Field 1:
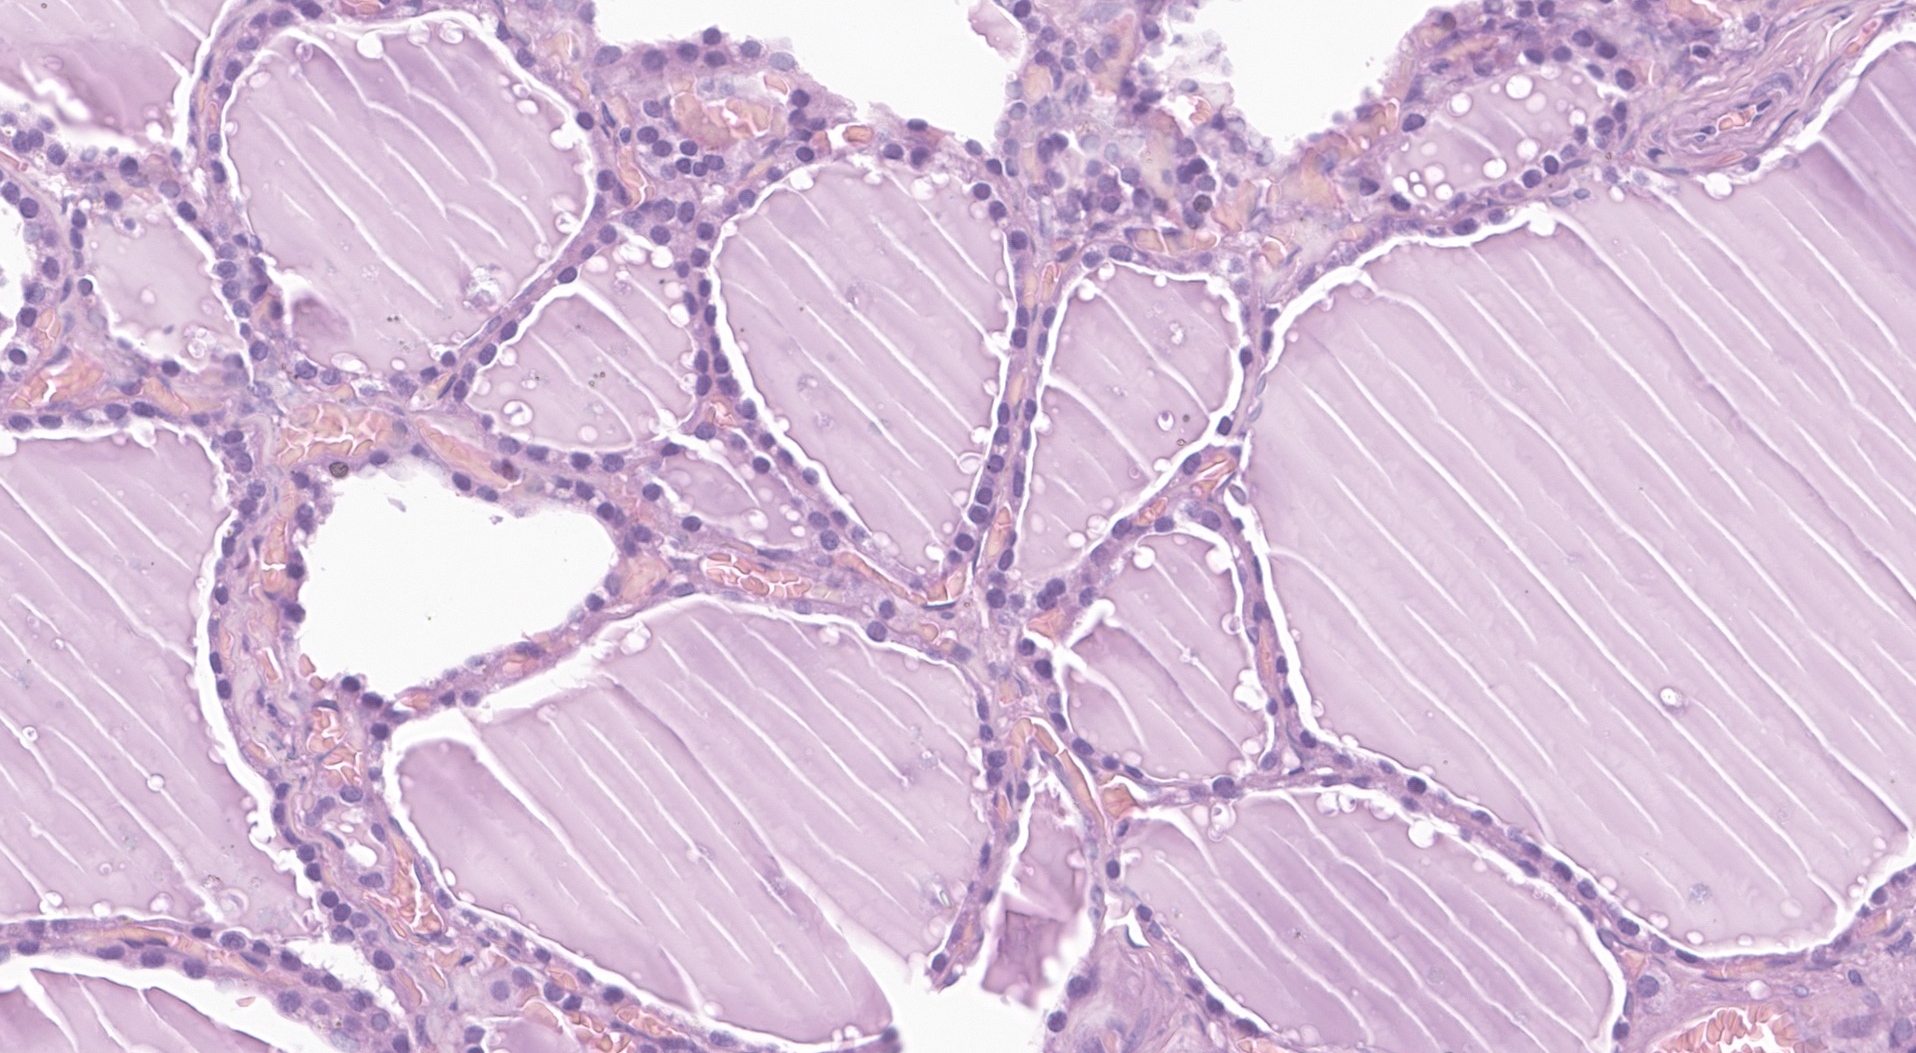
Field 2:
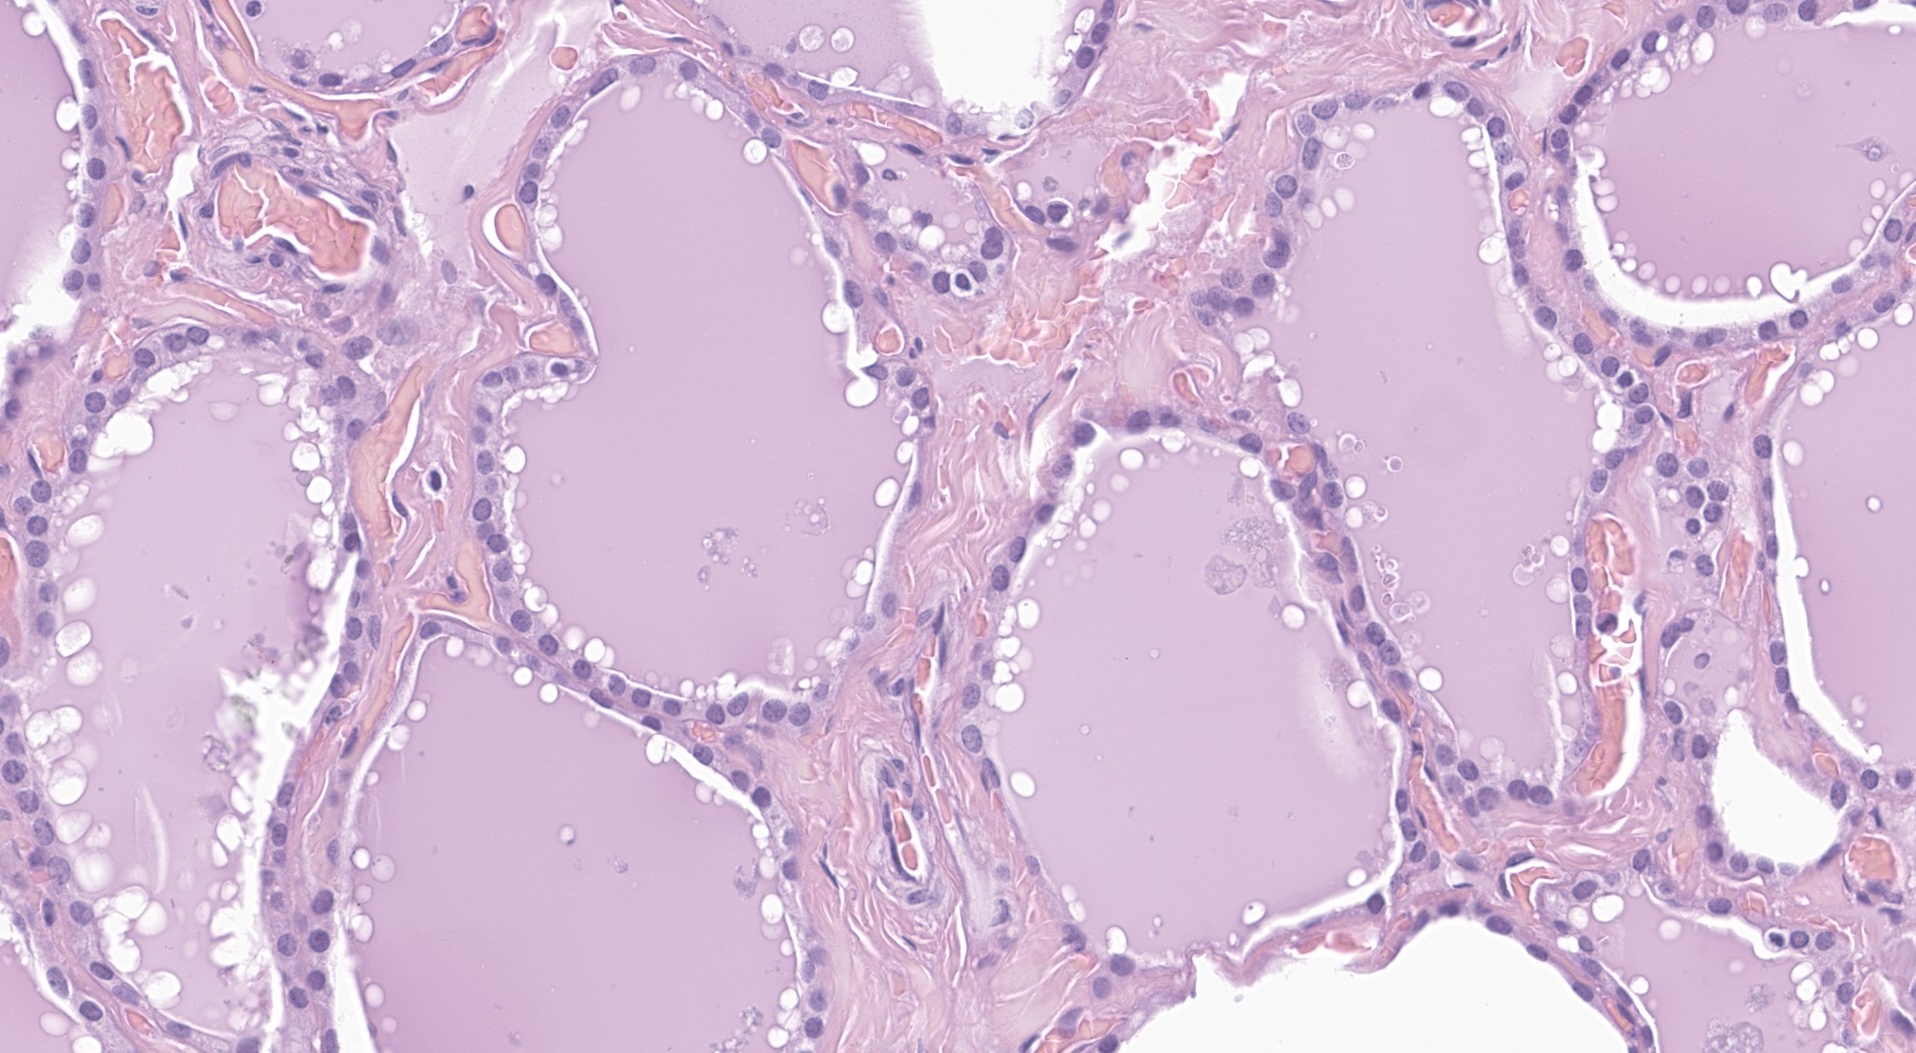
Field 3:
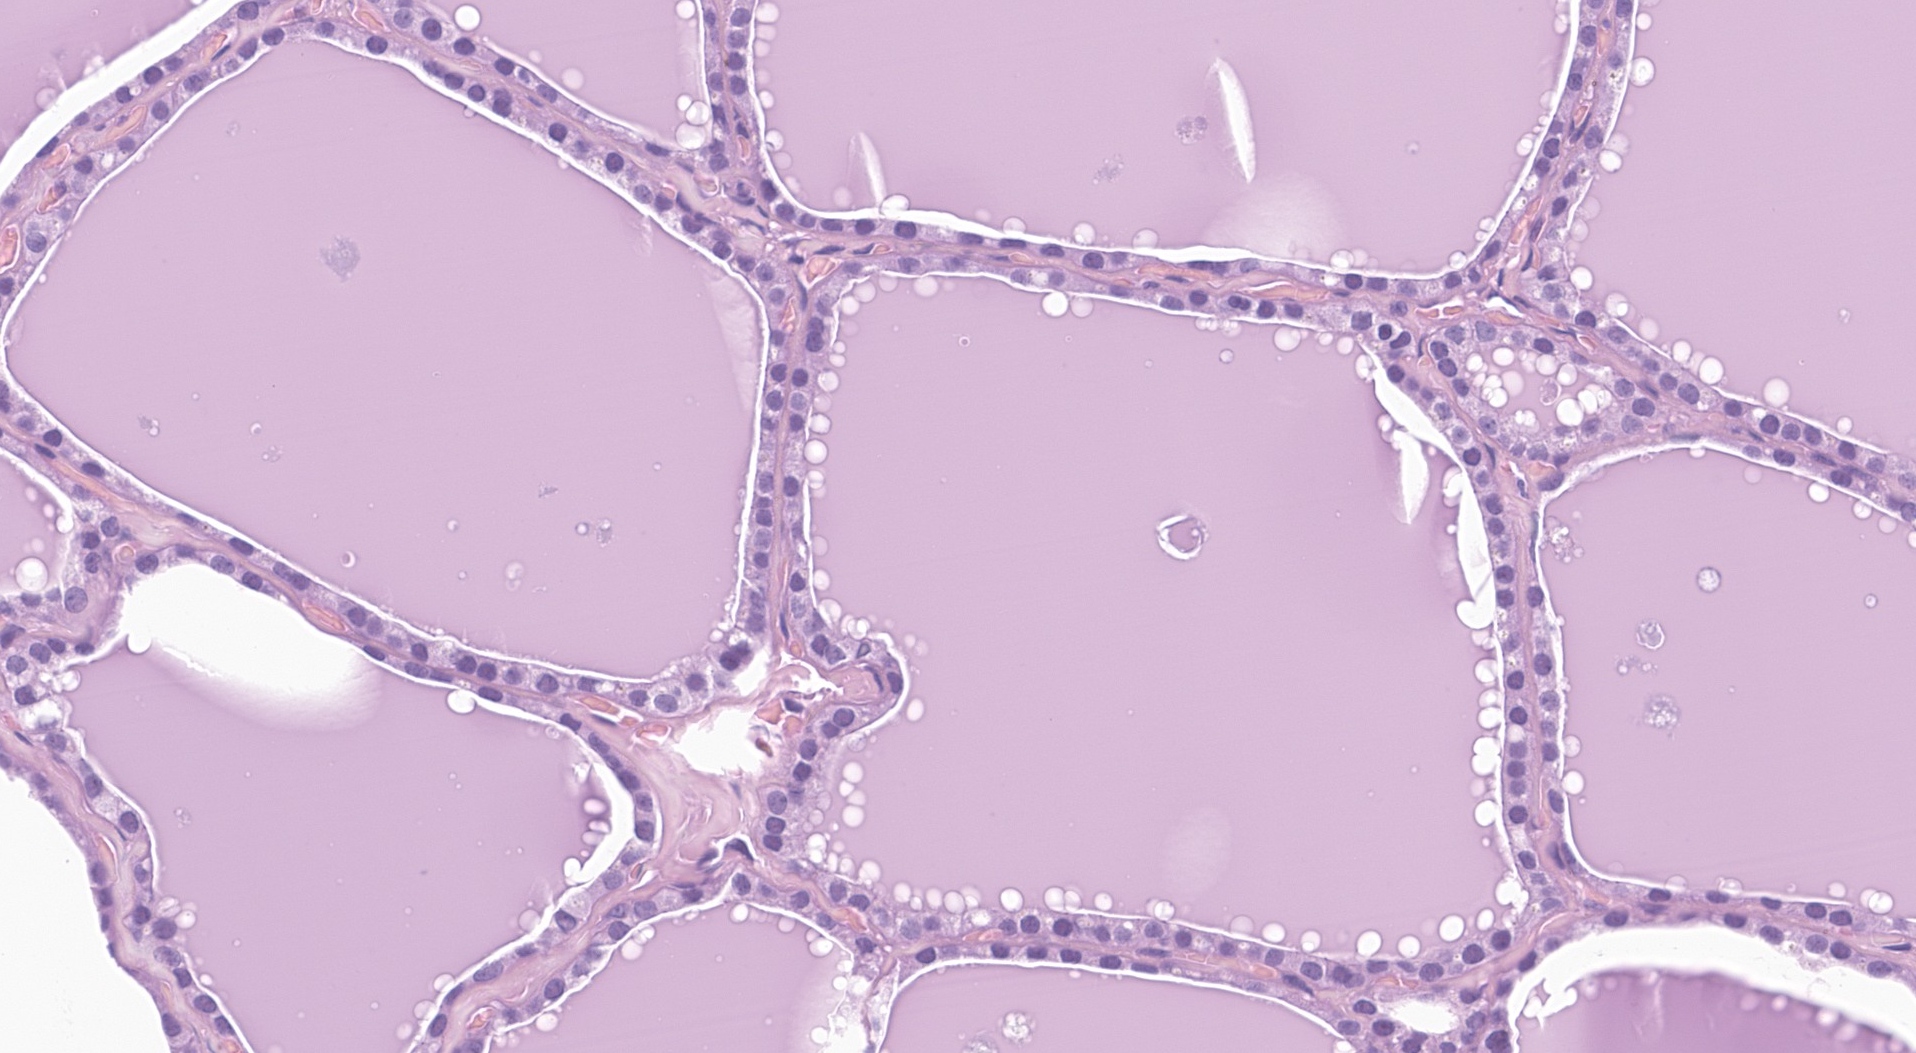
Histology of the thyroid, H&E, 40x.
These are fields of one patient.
Field 1: no sign of papillary carcinoma.
Field 2: no sign of papillary carcinoma.
Field 3: no sign of papillary carcinoma.